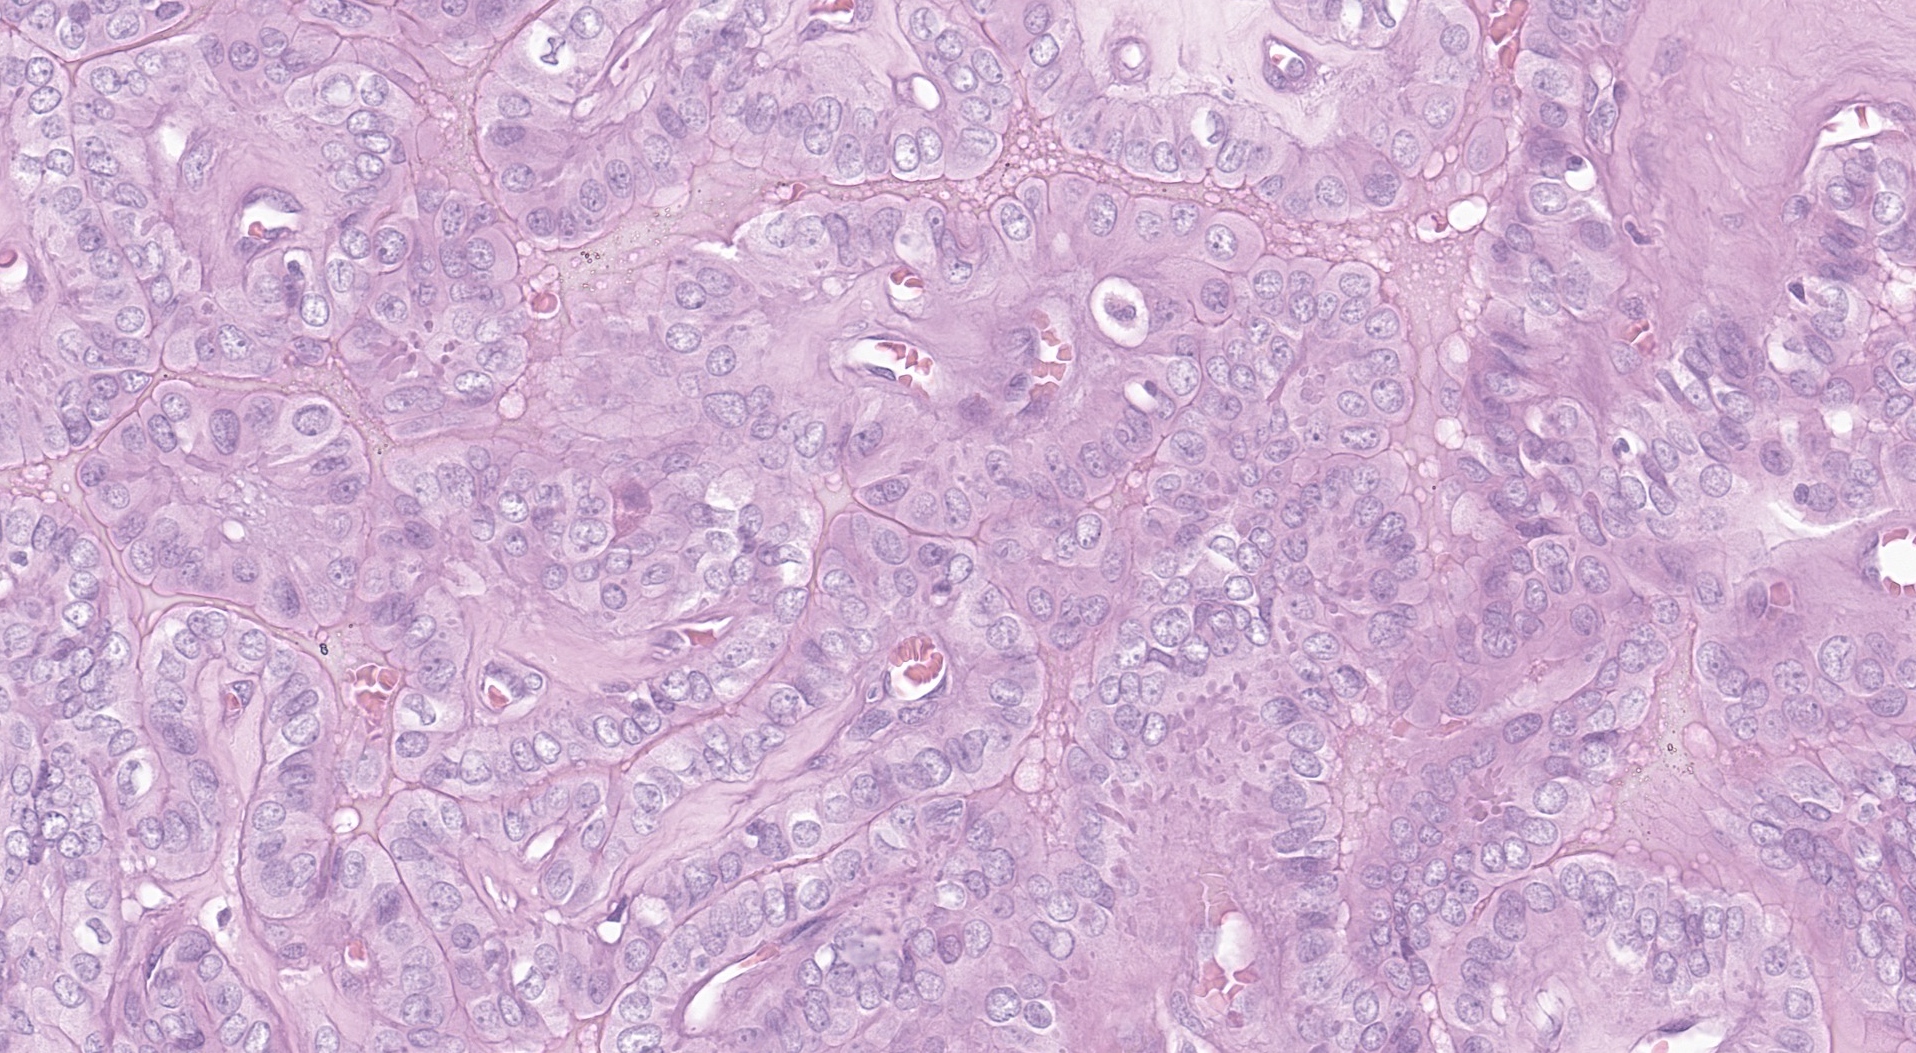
H&E section of a thyroid gland.
The tissue shows features of papillary thyroid carcinoma.